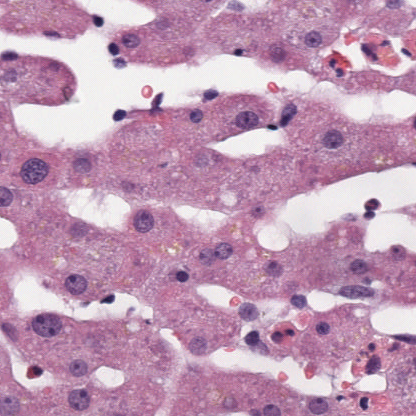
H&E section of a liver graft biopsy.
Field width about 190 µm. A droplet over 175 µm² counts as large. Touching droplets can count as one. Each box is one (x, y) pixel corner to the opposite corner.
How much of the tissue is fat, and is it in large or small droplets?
About 0.6%.
Only small droplets, 9 in all.